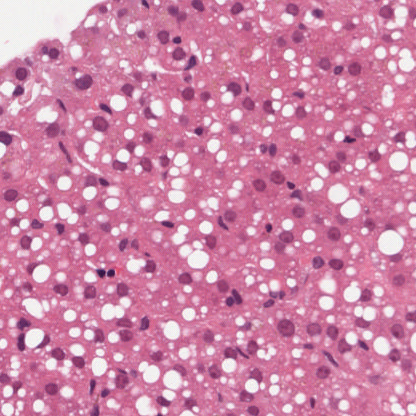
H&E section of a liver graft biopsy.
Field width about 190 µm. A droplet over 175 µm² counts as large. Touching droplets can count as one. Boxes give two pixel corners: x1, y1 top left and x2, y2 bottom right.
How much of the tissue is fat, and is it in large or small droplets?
About 13%.
Only small droplets, about 270 in all.